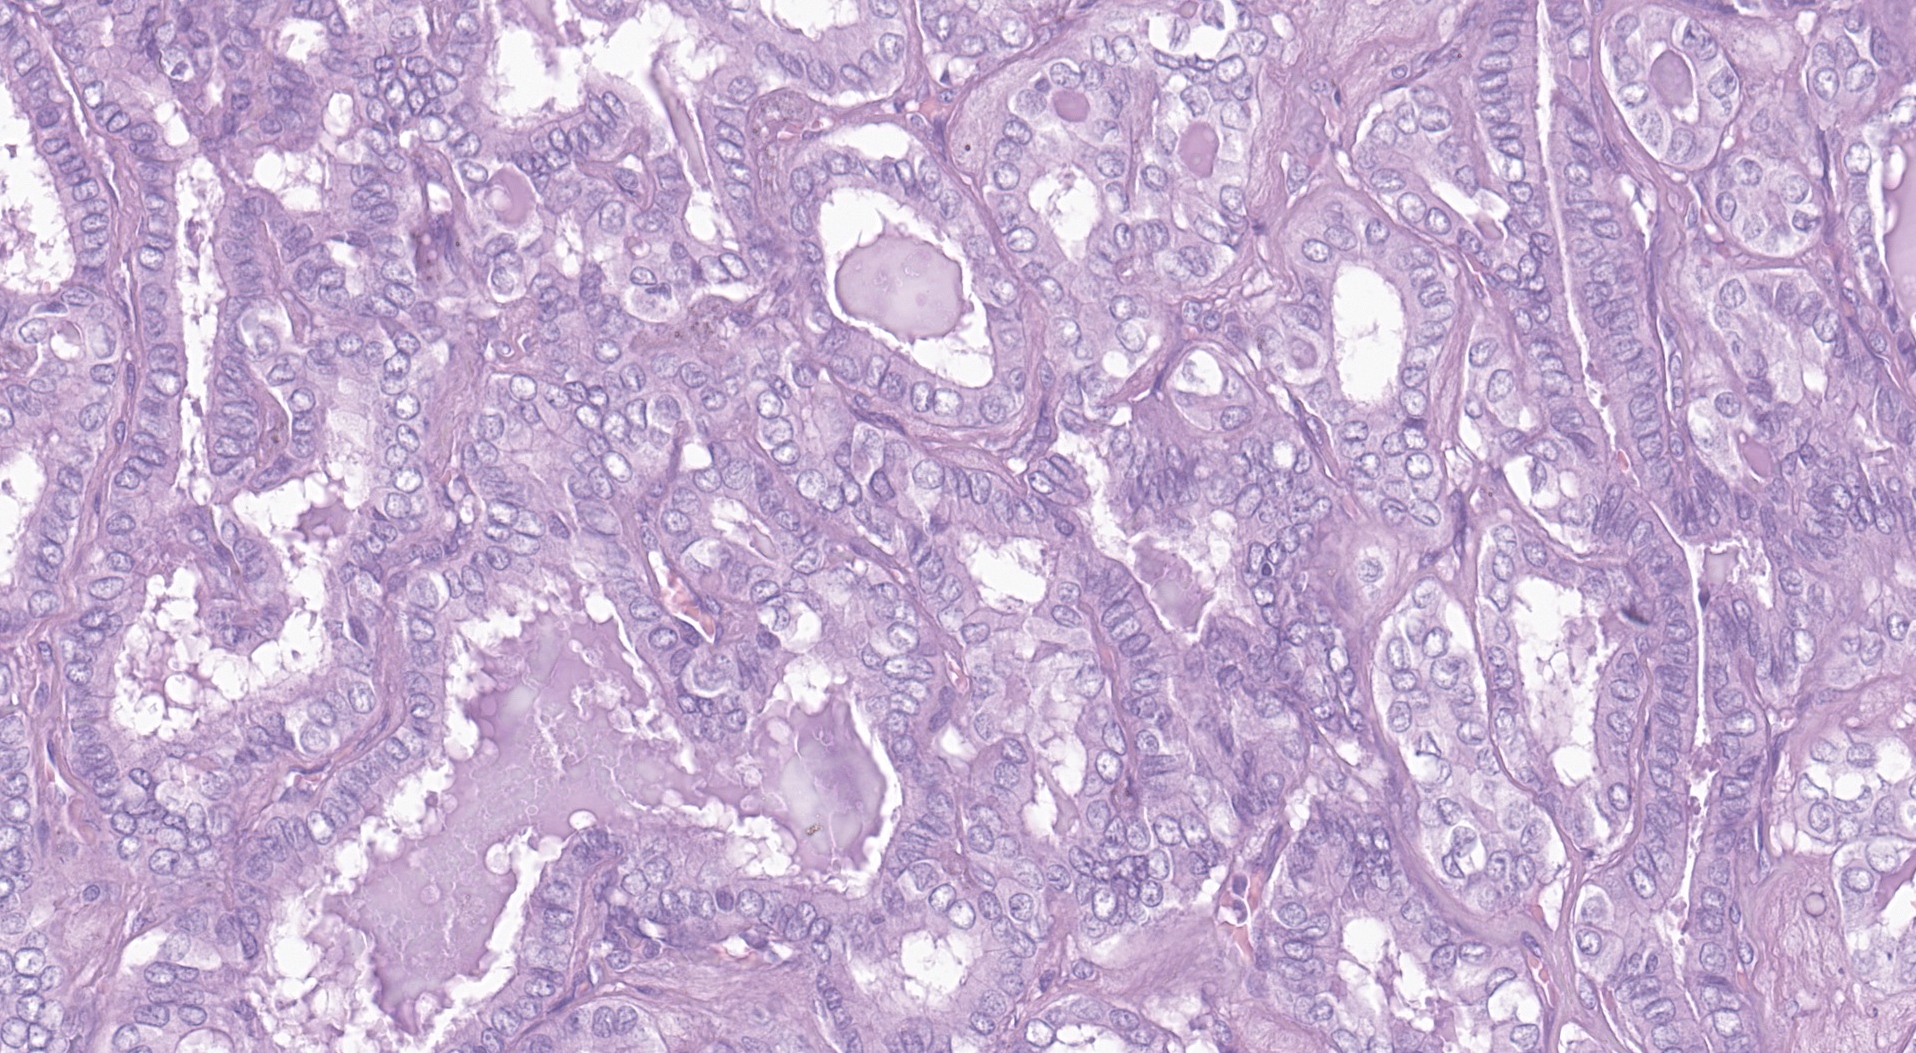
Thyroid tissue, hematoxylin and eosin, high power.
The findings are consistent with papillary carcinoma of the thyroid.